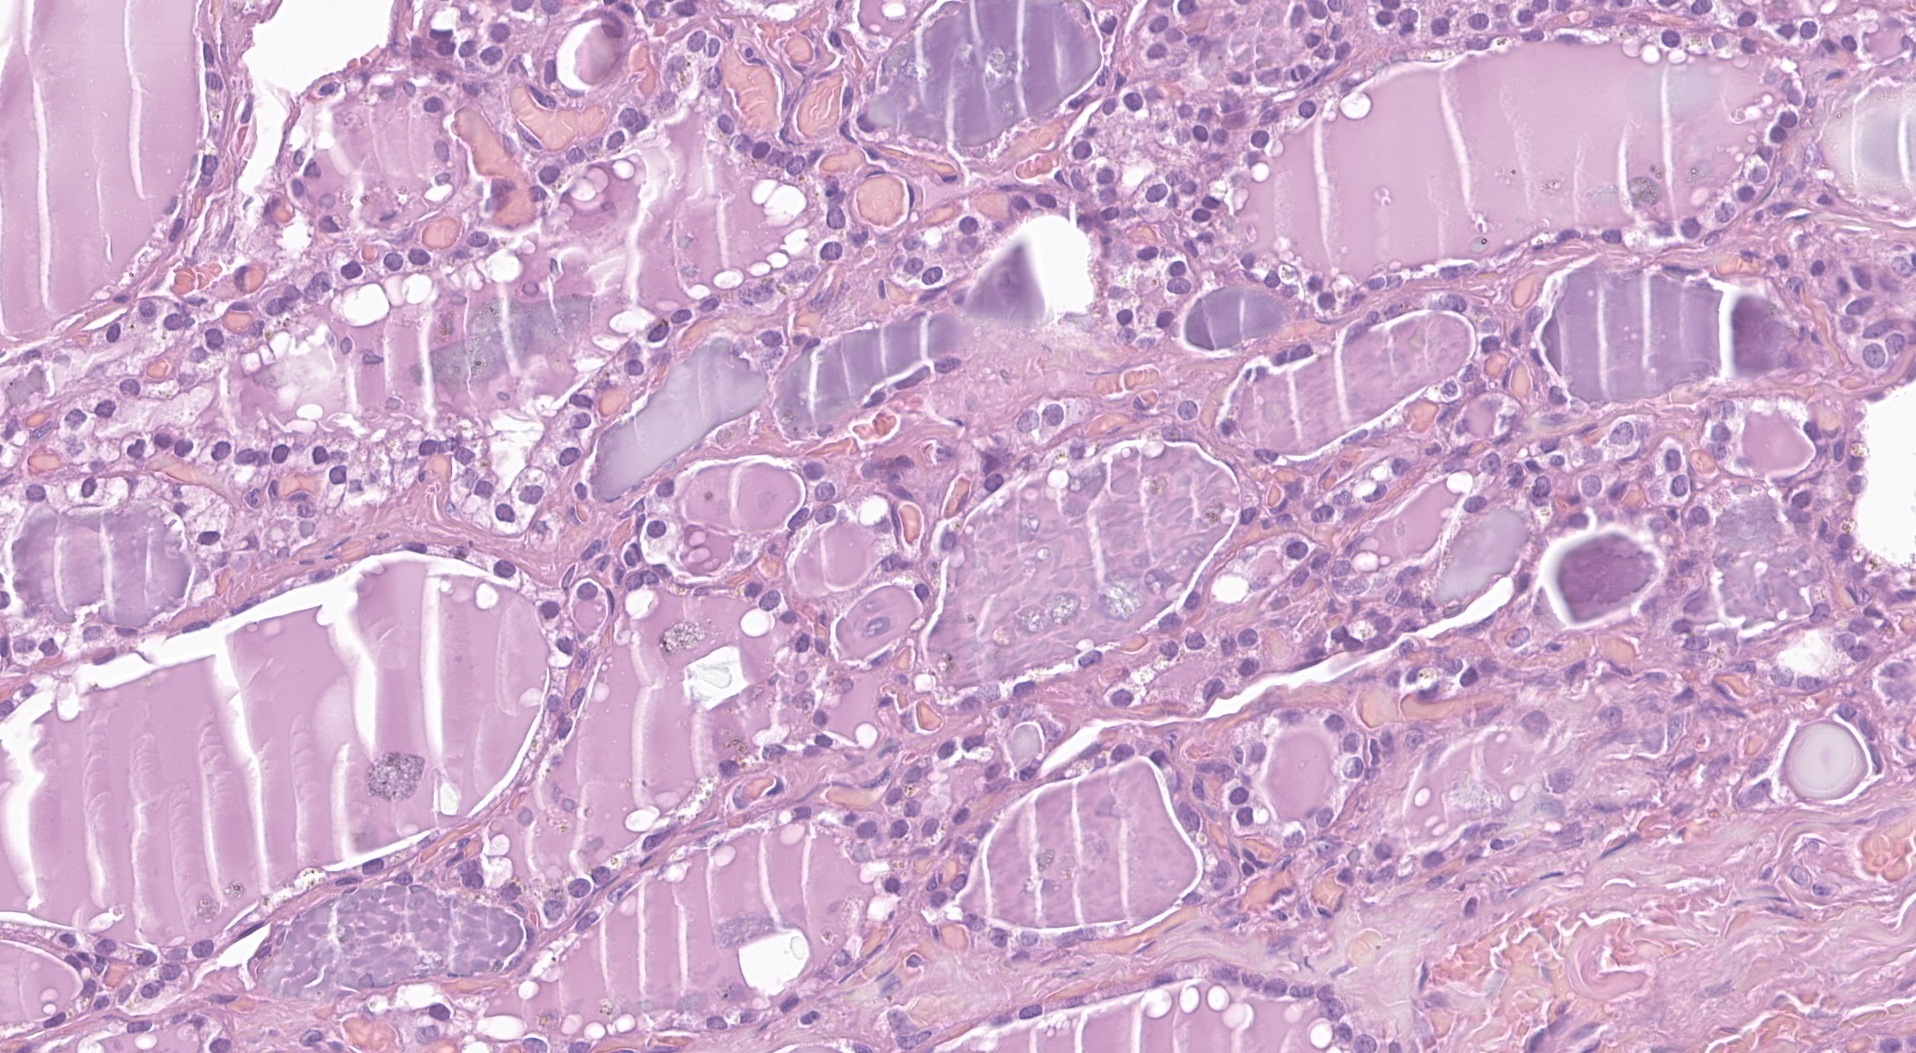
H&E section of a thyroid gland.
This thyroid tissue does not look like papillary carcinoma.